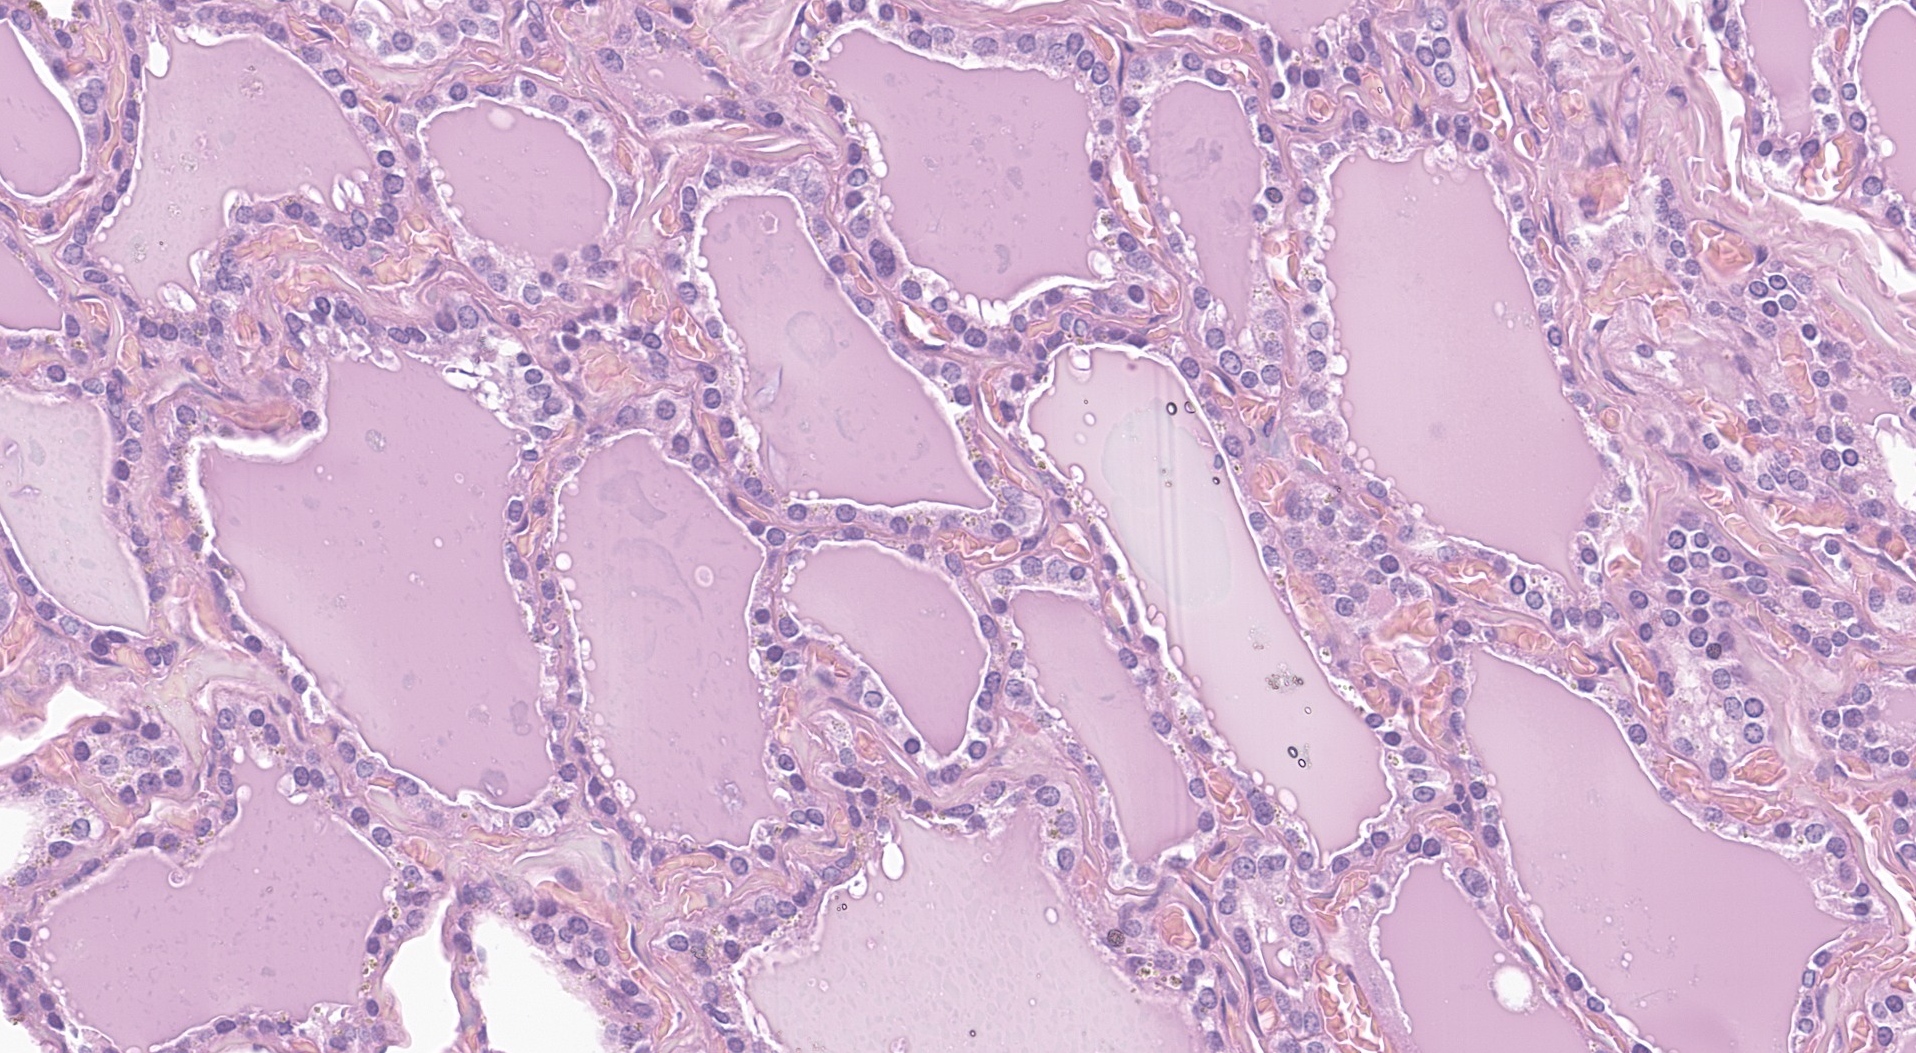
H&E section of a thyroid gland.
Impression: thyroid tissue without features of papillary carcinoma.